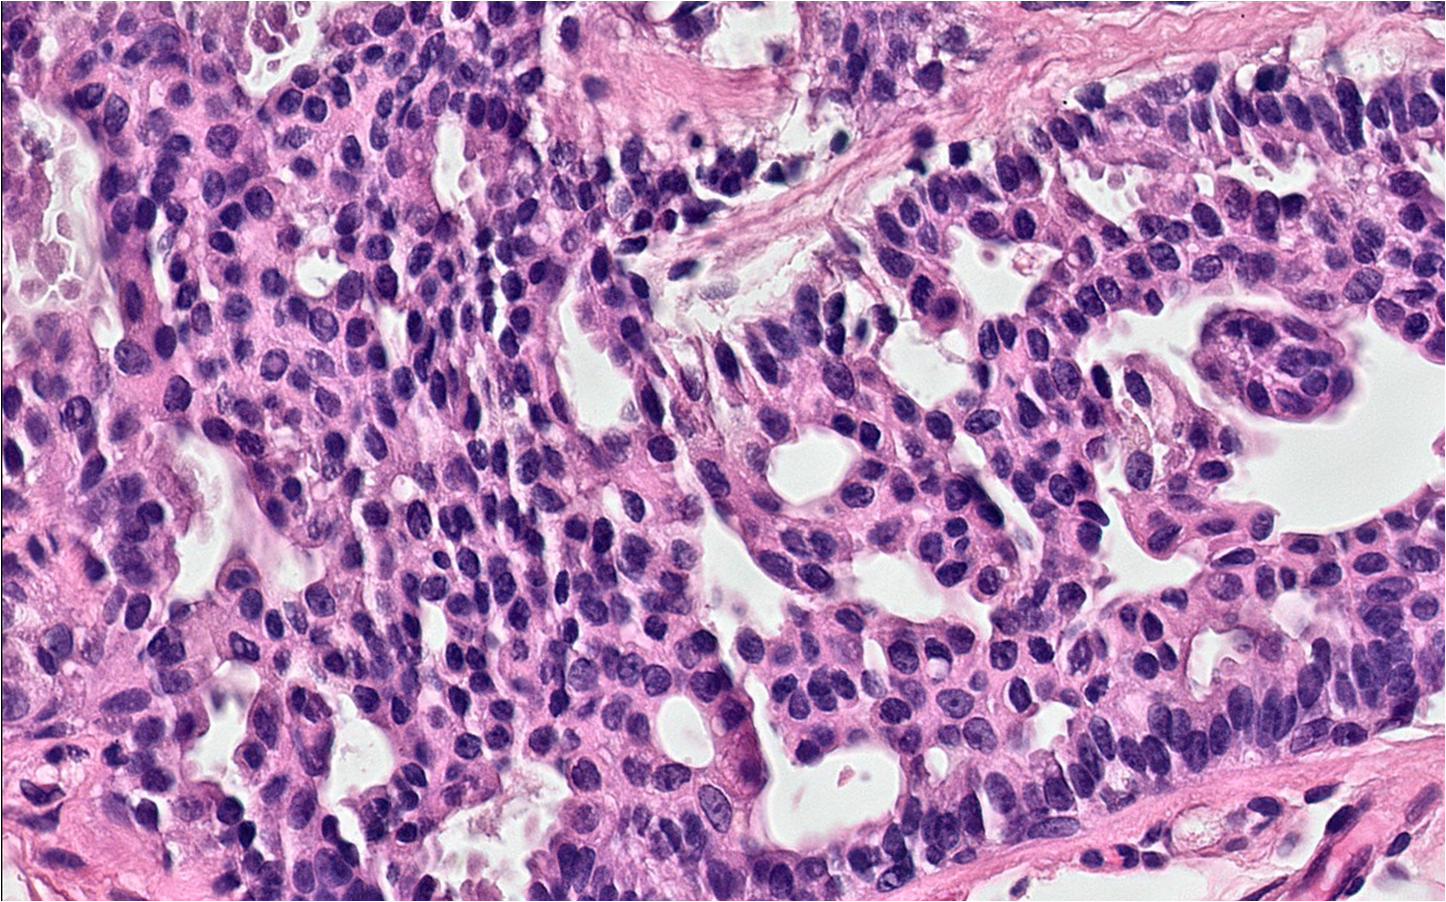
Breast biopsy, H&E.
The findings are those of usual ductal hyperplasia.